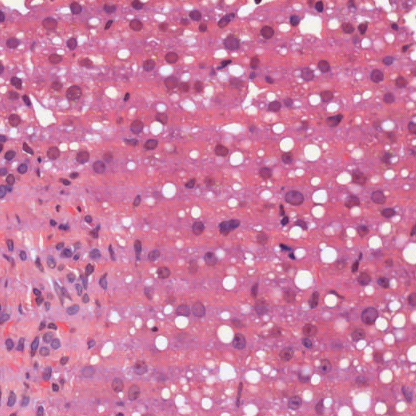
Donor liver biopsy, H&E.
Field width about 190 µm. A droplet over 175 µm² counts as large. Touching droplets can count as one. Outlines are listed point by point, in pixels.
Steatosis: about 7% of the tissue area
Pattern: only small droplets
Droplets: about 180 small droplets